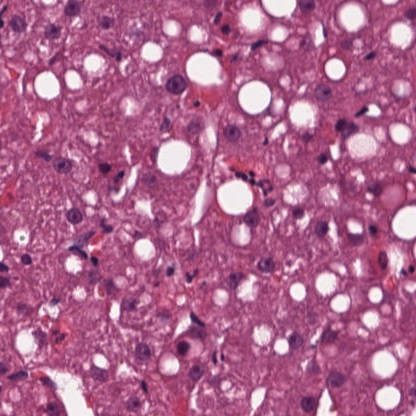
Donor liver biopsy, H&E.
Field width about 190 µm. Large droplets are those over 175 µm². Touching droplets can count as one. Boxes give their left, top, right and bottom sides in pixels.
Steatosis: about 11% of the tissue area
Pattern: mostly small droplets by area
Droplets: 4 large droplets (about 2% of the tissue) and about 65 small droplets
Large droplets:
left=157, top=141, right=188, bottom=173
left=184, top=54, right=220, bottom=83
left=217, top=180, right=250, bottom=214
left=240, top=81, right=269, bottom=114